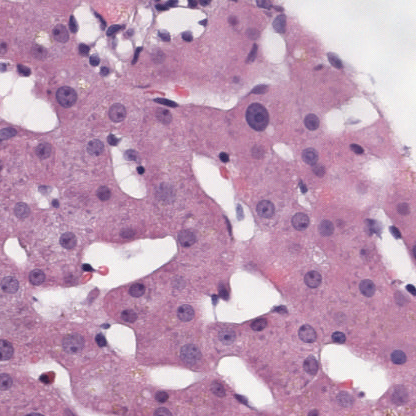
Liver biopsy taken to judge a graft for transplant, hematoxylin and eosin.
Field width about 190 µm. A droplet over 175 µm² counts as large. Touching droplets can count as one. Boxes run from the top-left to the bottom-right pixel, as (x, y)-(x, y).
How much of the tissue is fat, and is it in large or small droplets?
Under 0.5%.
Only small droplets, 3 in all.